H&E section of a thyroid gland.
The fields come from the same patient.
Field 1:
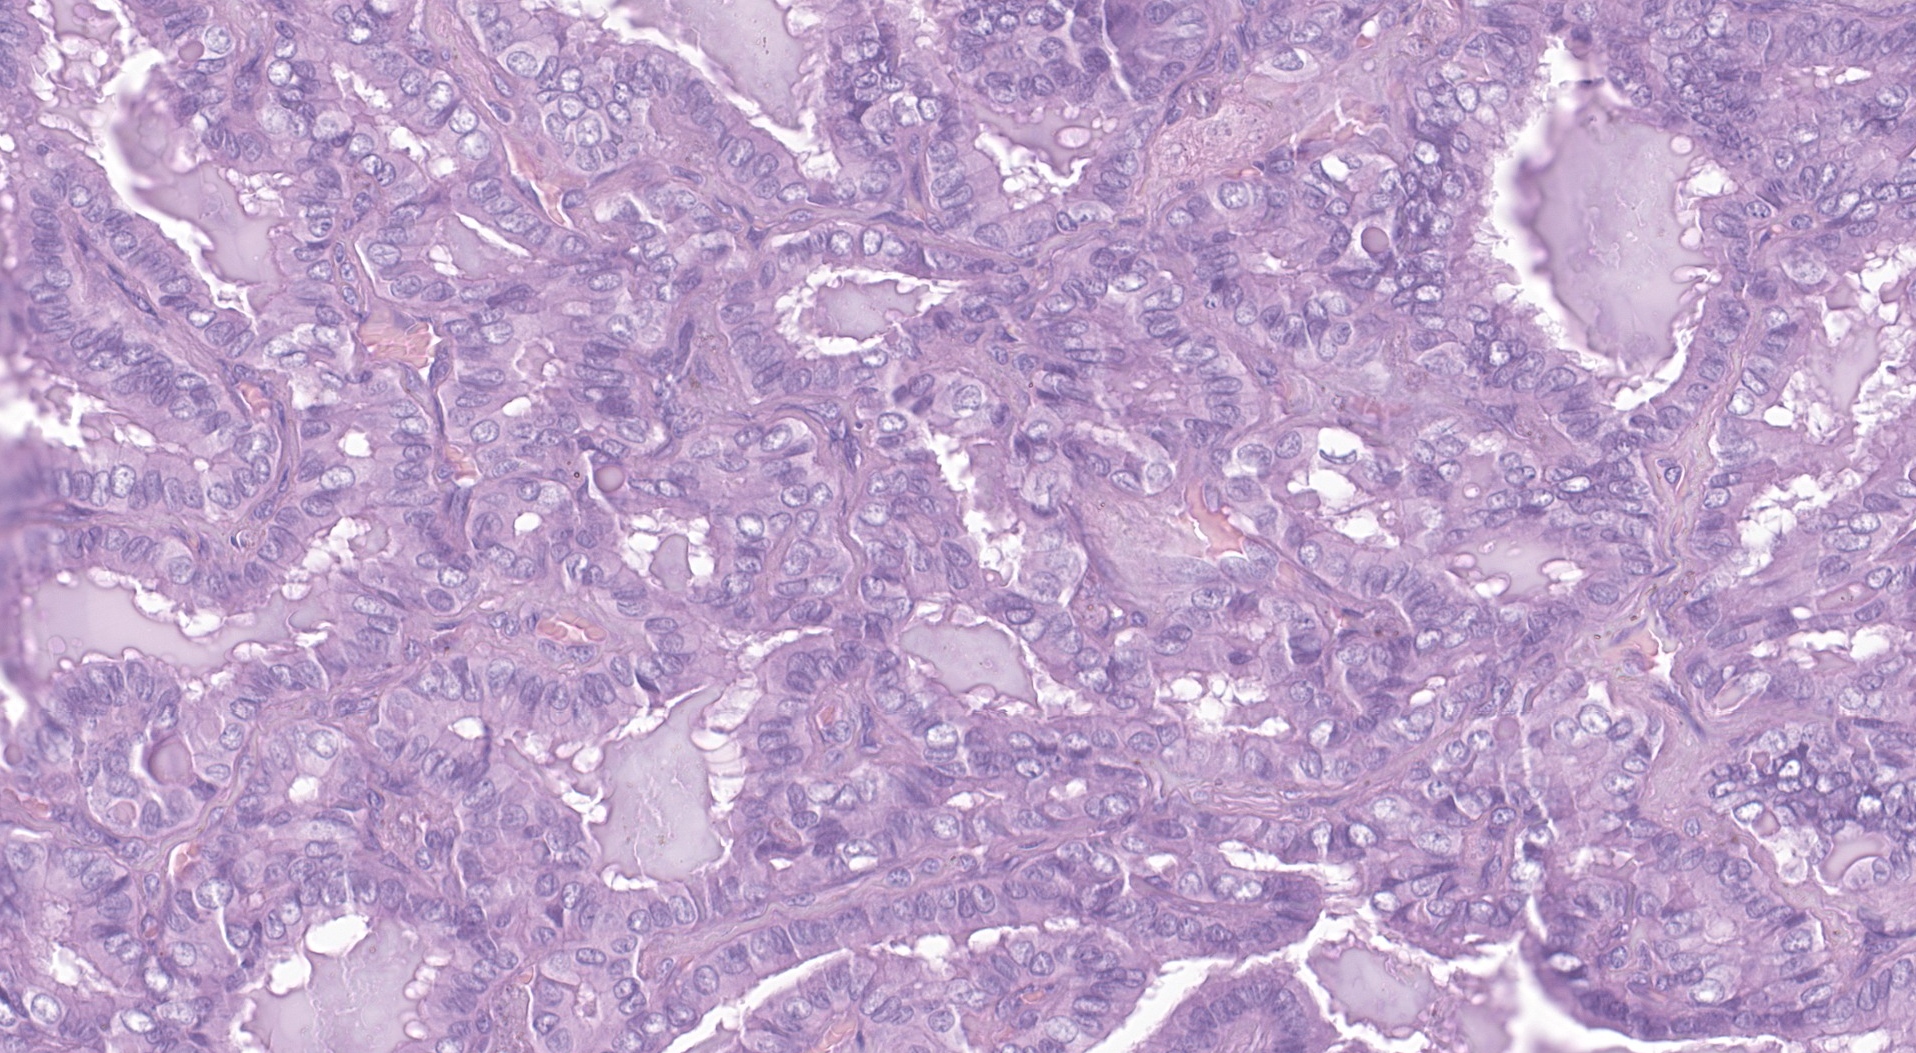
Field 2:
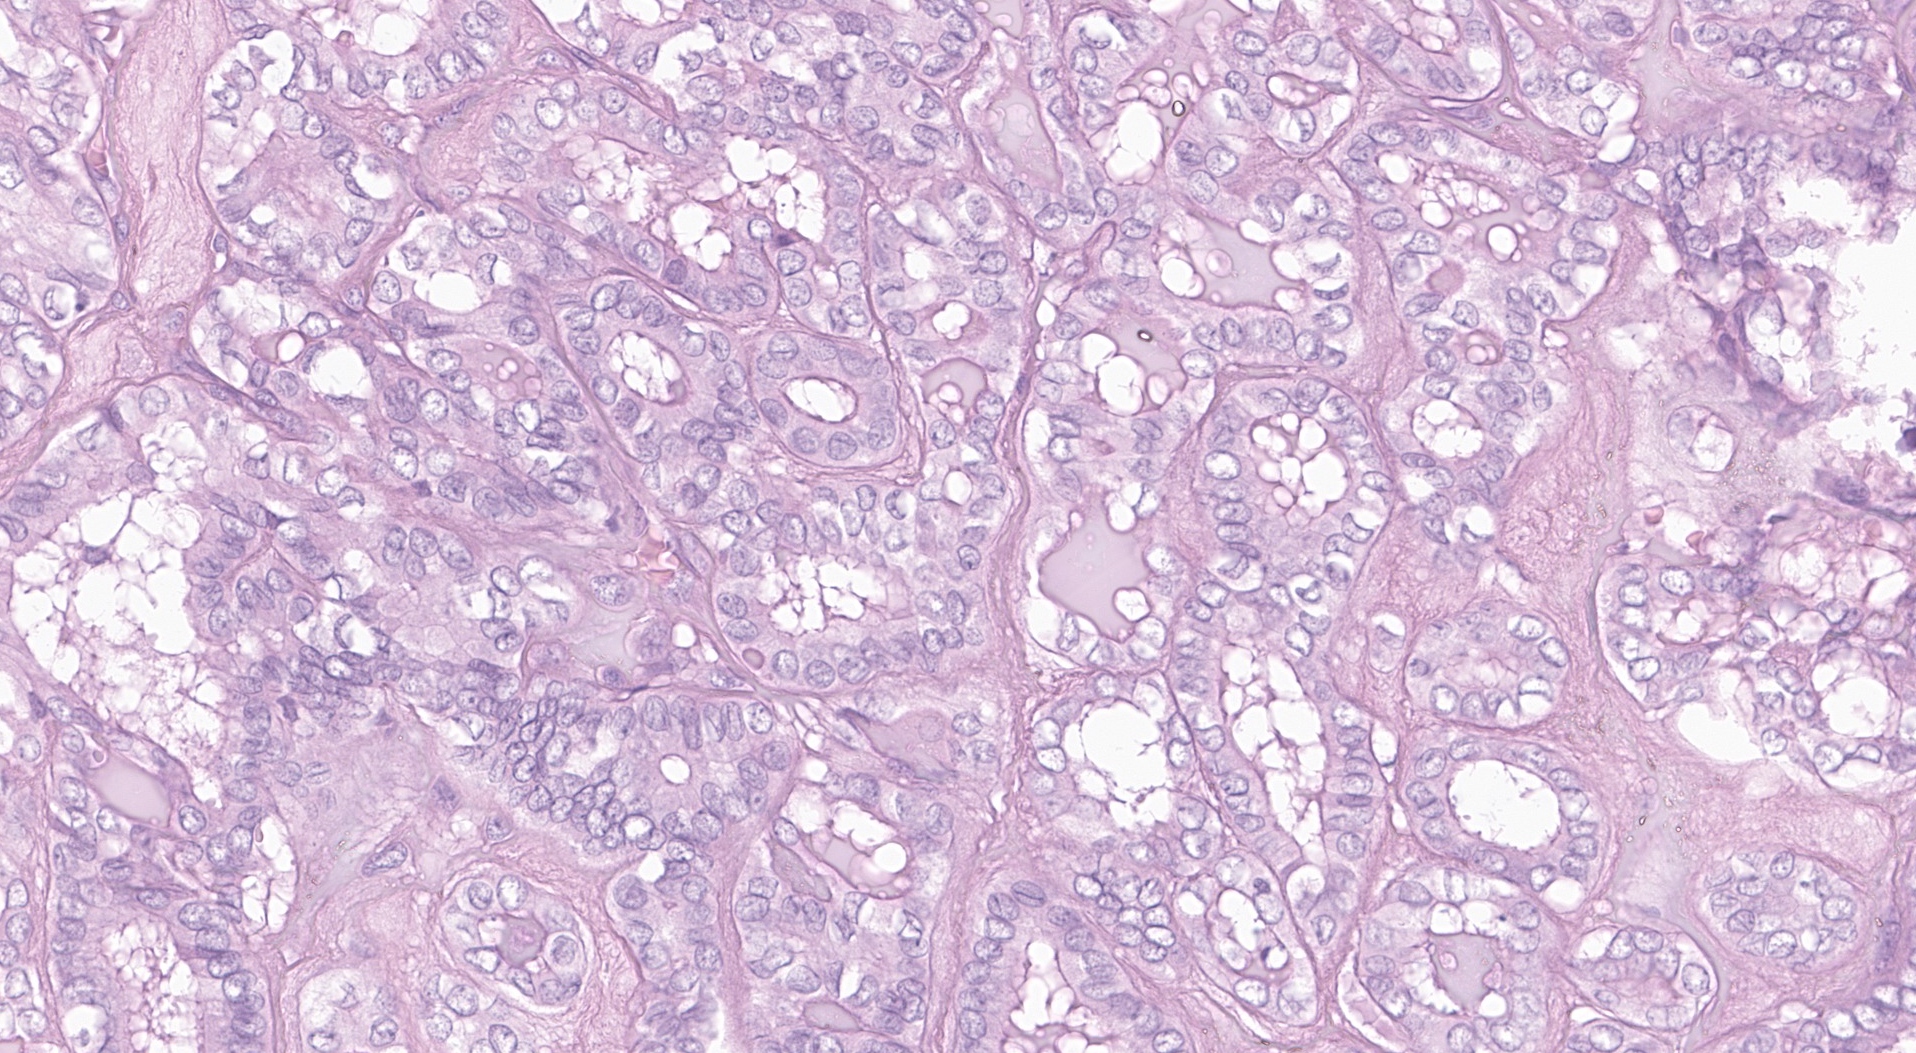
Field 1: features of papillary thyroid carcinoma (PTC).
Field 2: features of papillary thyroid carcinoma (PTC).